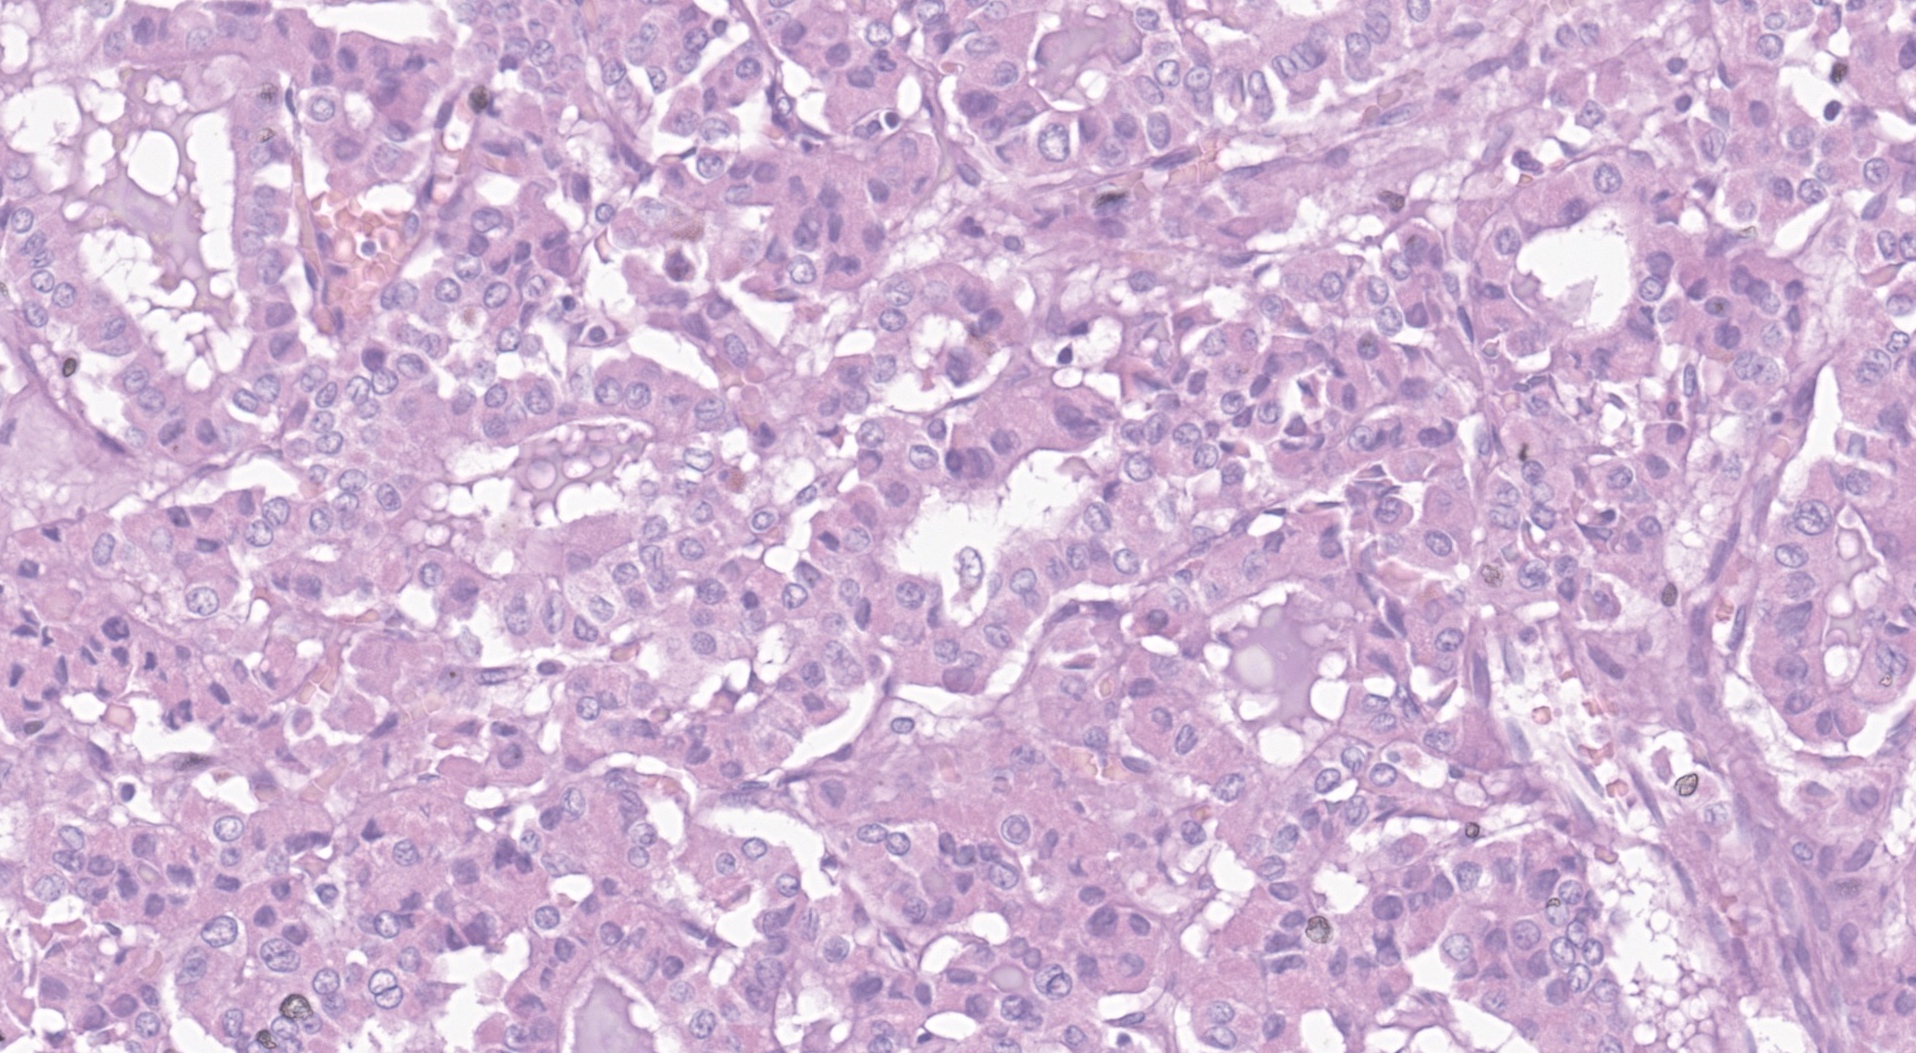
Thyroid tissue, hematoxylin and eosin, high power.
Findings: features of papillary thyroid carcinoma (PTC).